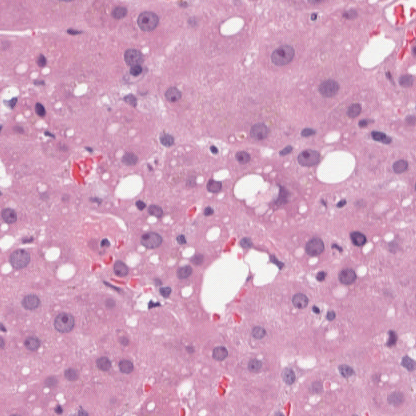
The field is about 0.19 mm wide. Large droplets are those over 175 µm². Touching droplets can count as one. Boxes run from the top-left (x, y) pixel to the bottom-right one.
Donor liver biopsy, H&E.
Fat droplets take up about 5% of the tissue in this field, a mix of large and small droplets: 2 large droplets (about 1.7% of the tissue) and about 45 small droplets.
The large droplets:
(200, 254) to (249, 310)
(319, 152) to (353, 182)